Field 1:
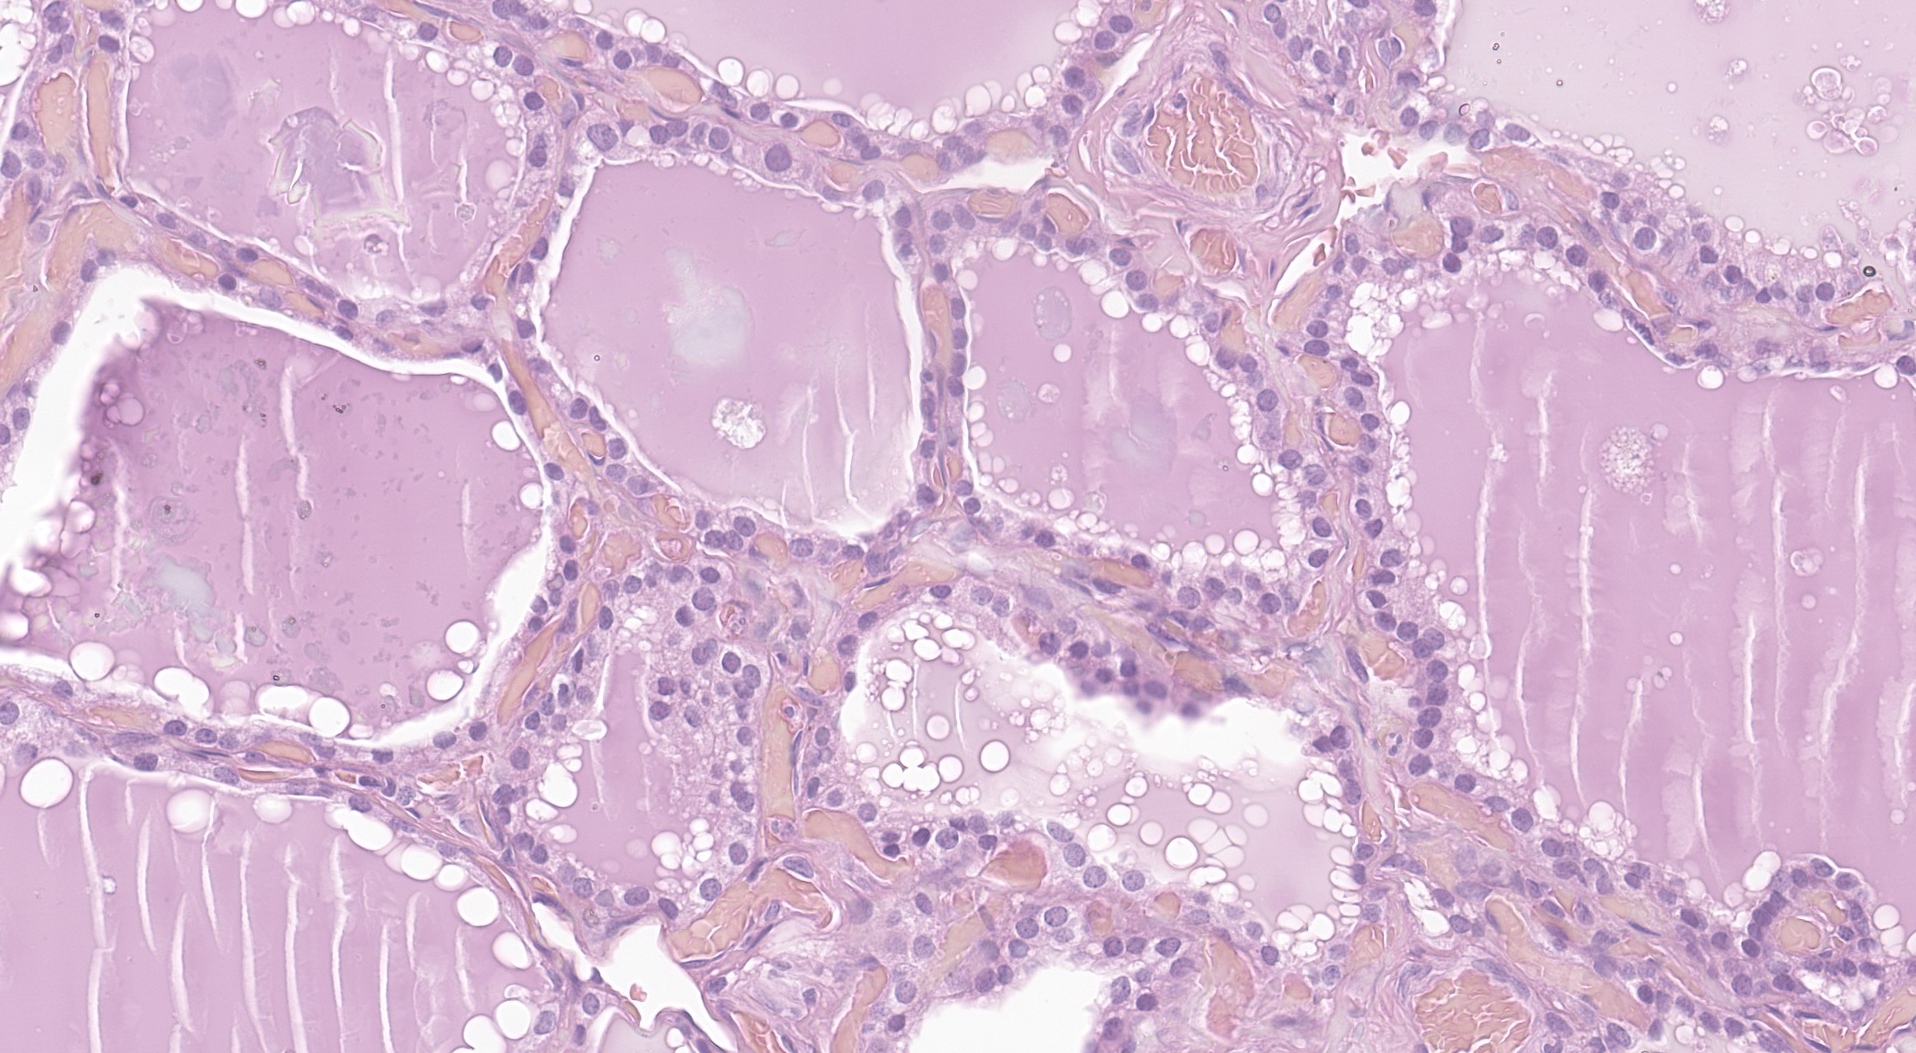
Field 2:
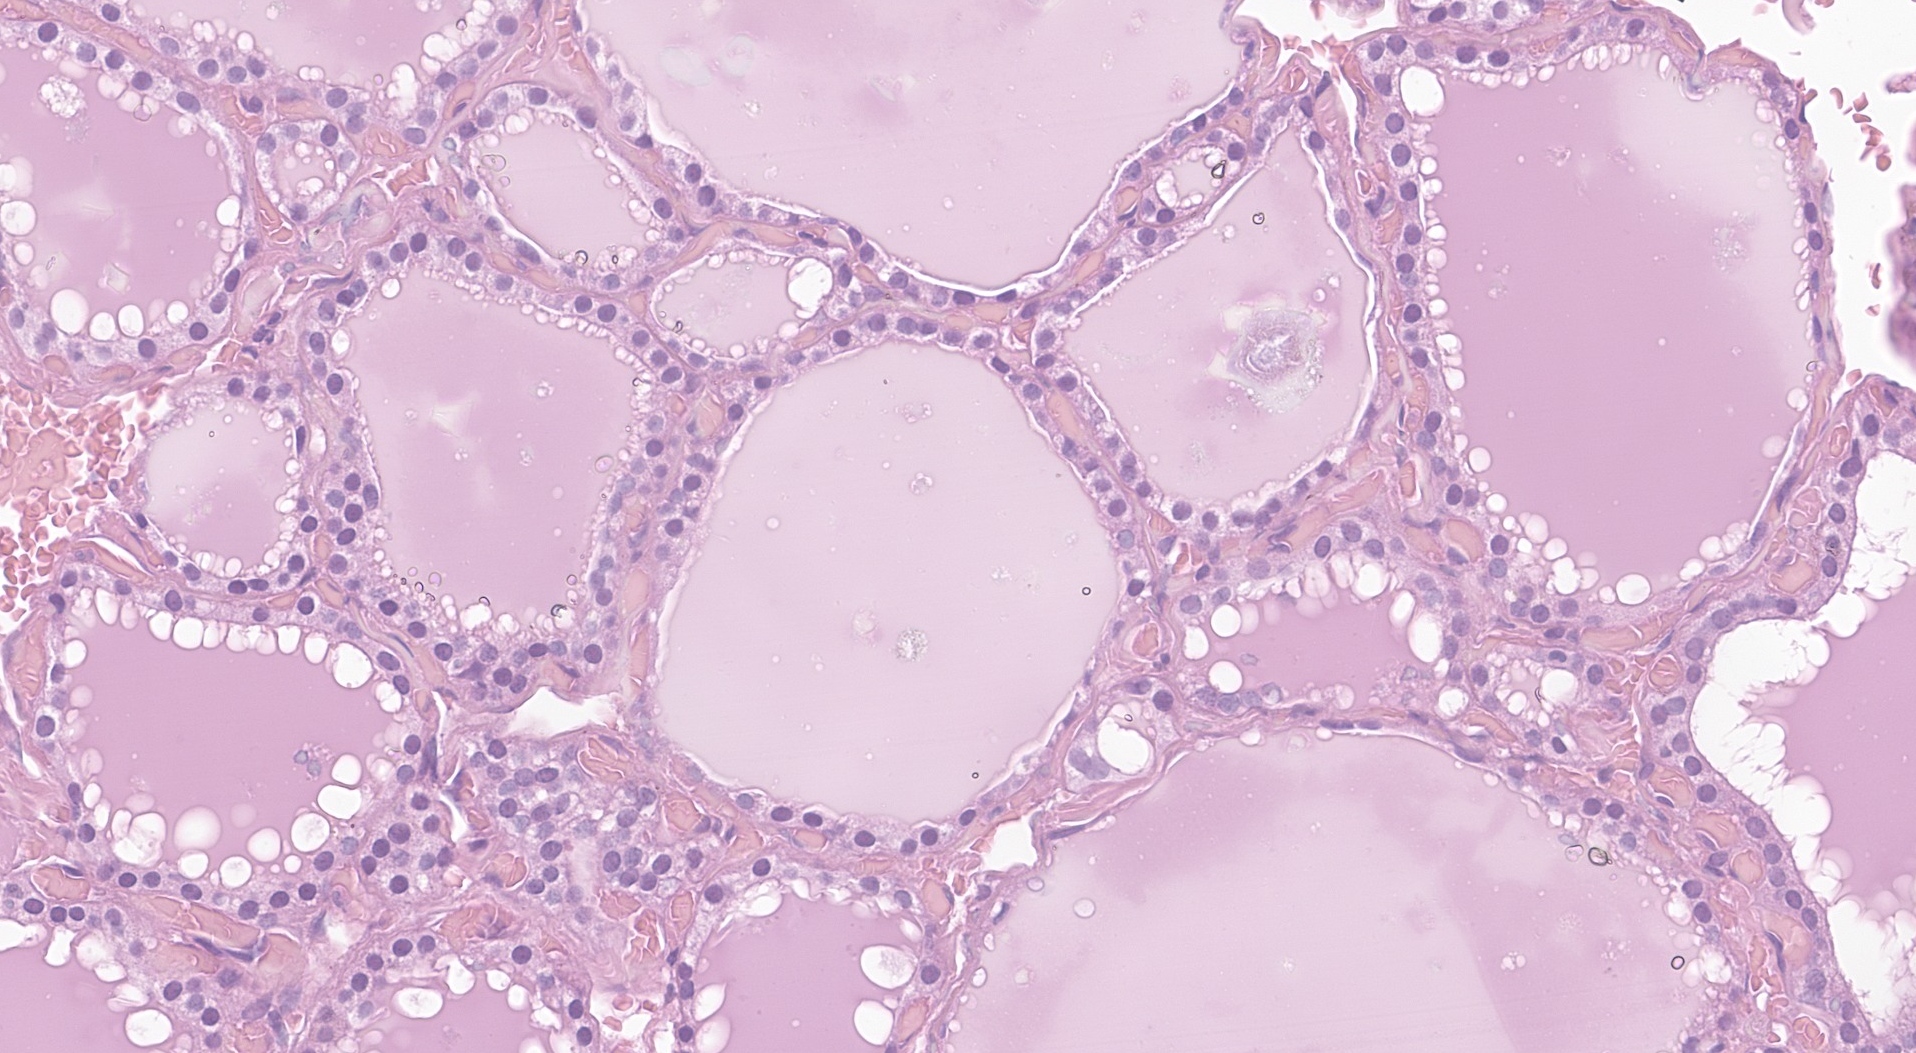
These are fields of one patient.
Thyroid, H&E.
This thyroid tissue does not look like papillary carcinoma.